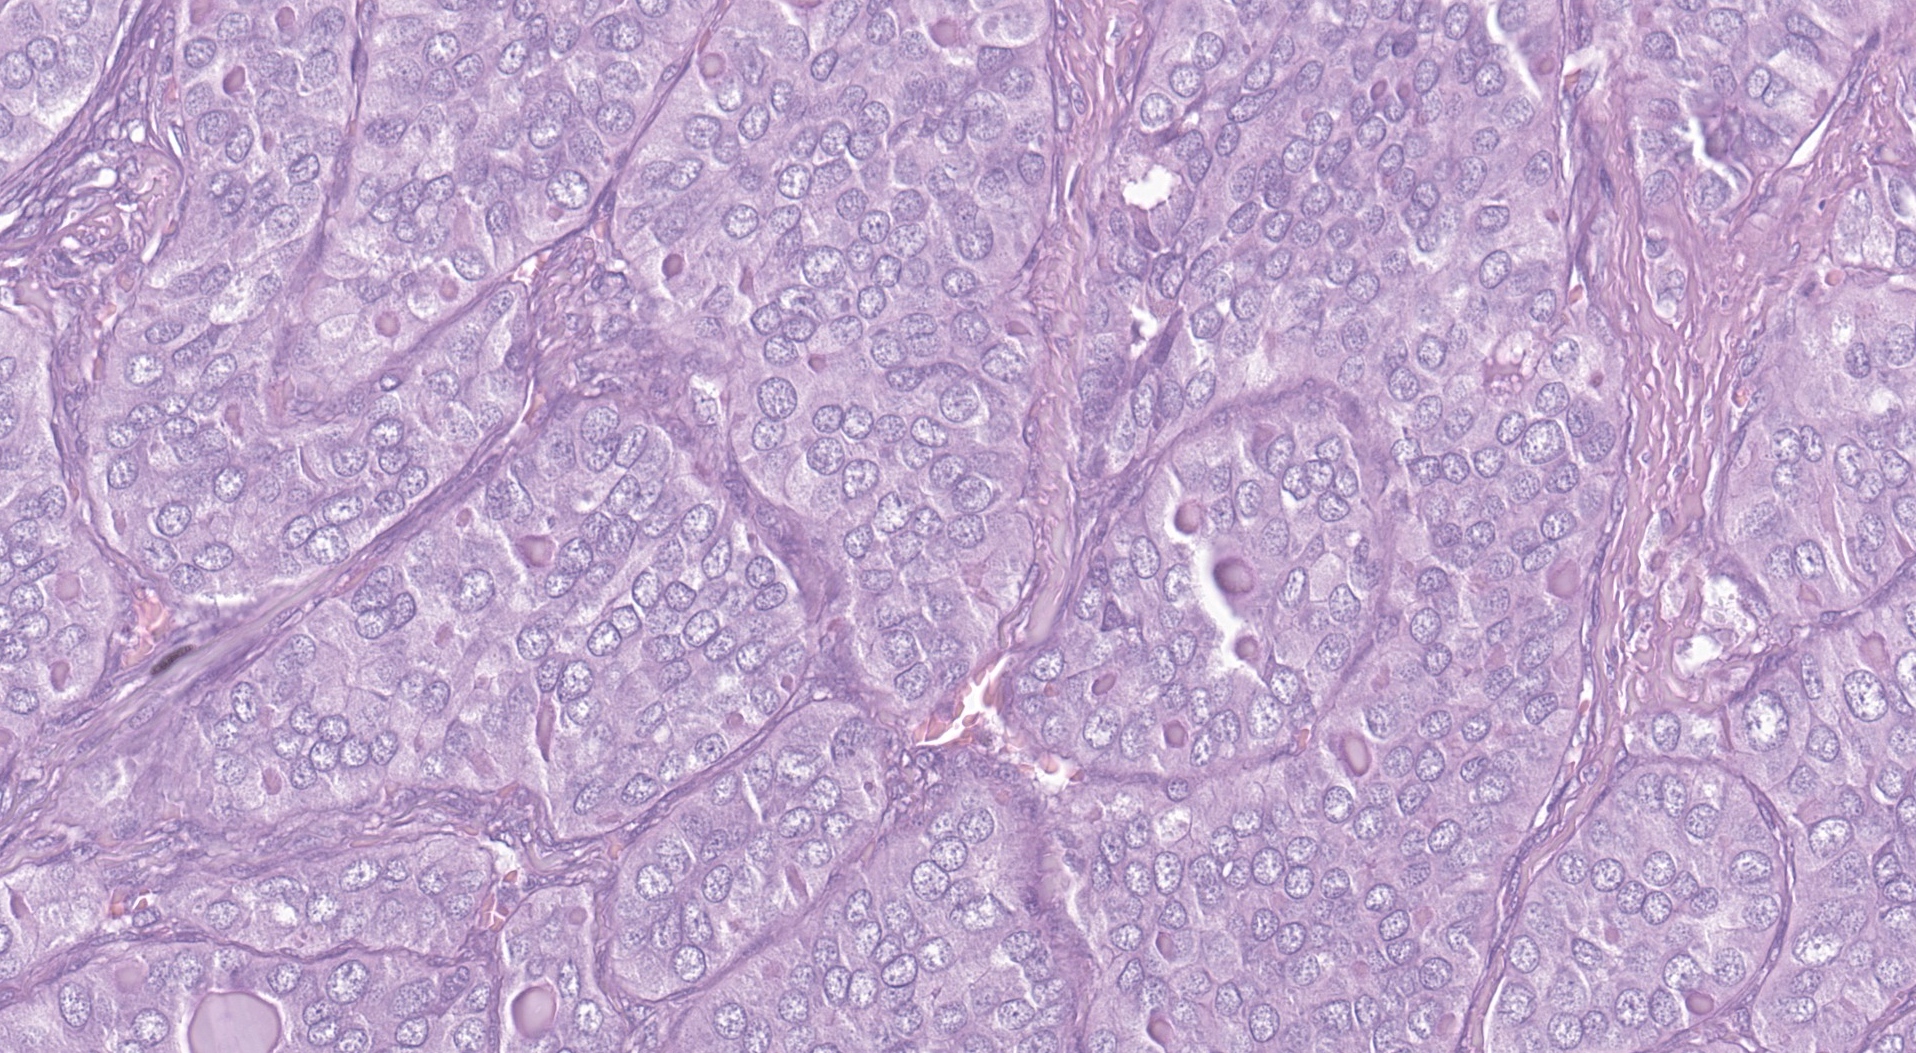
Thyroid, H&E.
The tissue shows features of papillary thyroid carcinoma.